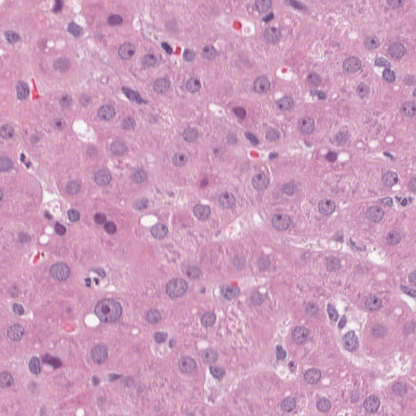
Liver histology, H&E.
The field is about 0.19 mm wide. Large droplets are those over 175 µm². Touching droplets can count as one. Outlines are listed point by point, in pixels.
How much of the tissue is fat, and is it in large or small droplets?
Under 0.5%.
Only small droplets, about 15 in all.